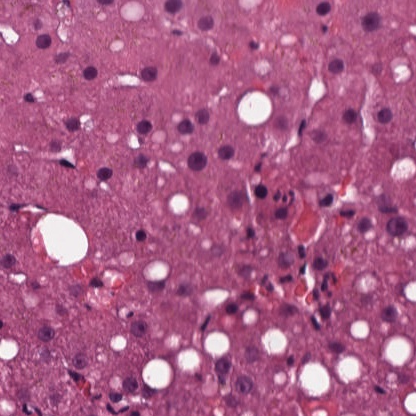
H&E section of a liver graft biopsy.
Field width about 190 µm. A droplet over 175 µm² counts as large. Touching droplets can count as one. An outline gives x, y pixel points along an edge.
Steatosis: about 7% of the tissue area
Pattern: mostly small droplets by area
Droplets: 1 large fat droplet (about 1.1% of the tissue) and about 50 small fat droplets
Large fat droplet:
(43, 217) (38, 224) (38, 233) (42, 240) (47, 258) (59, 265) (64, 263) (74, 264) (80, 261) (86, 246) (86, 238) (76, 222) (70, 217) (62, 214) (48, 214)